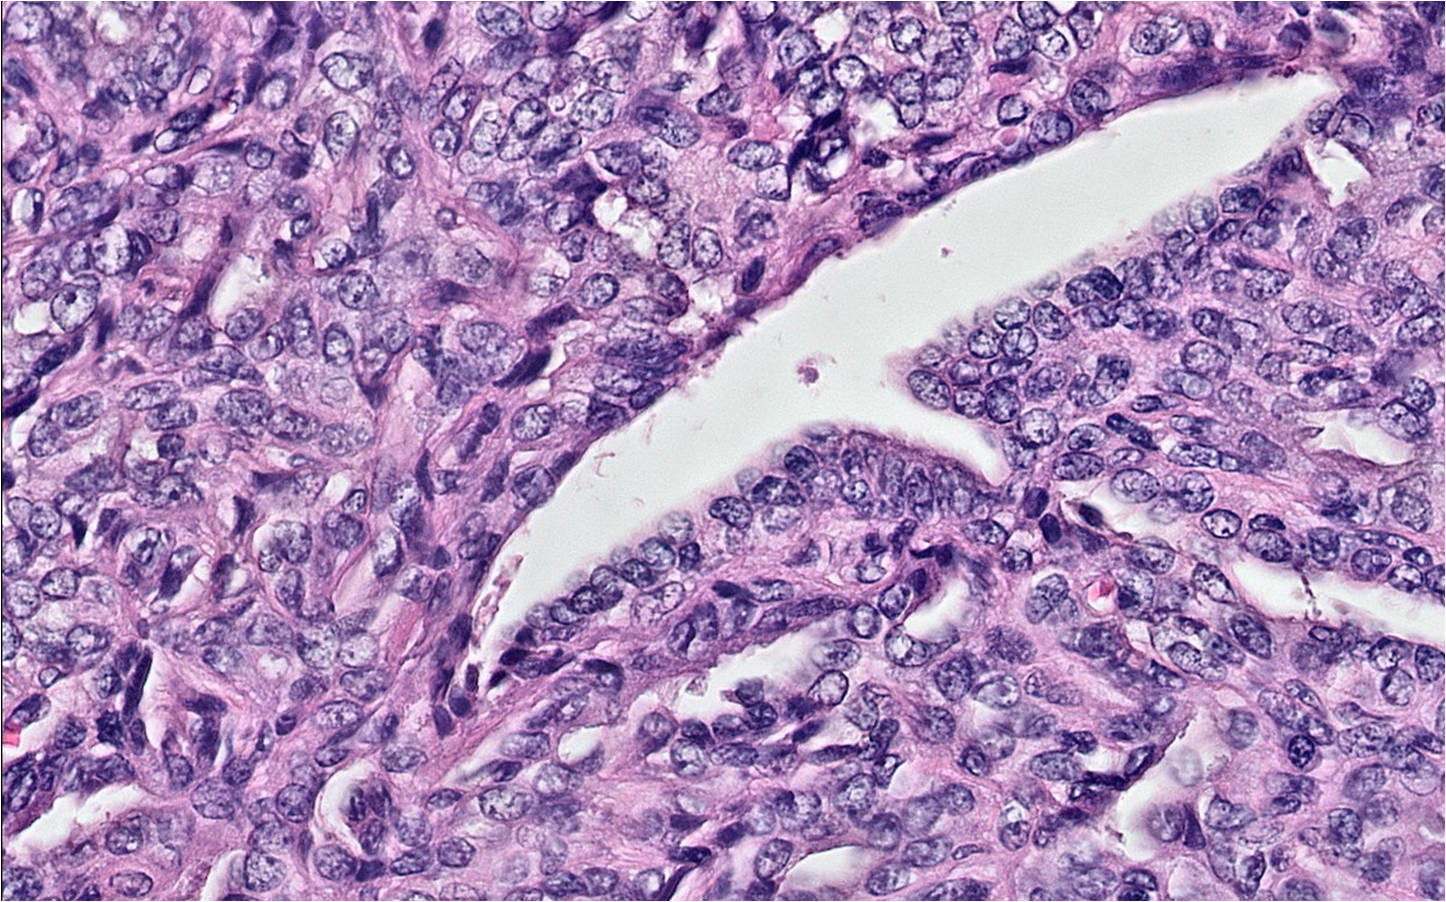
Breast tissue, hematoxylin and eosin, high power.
Intraductal lesion: usual ductal hyperplasia.